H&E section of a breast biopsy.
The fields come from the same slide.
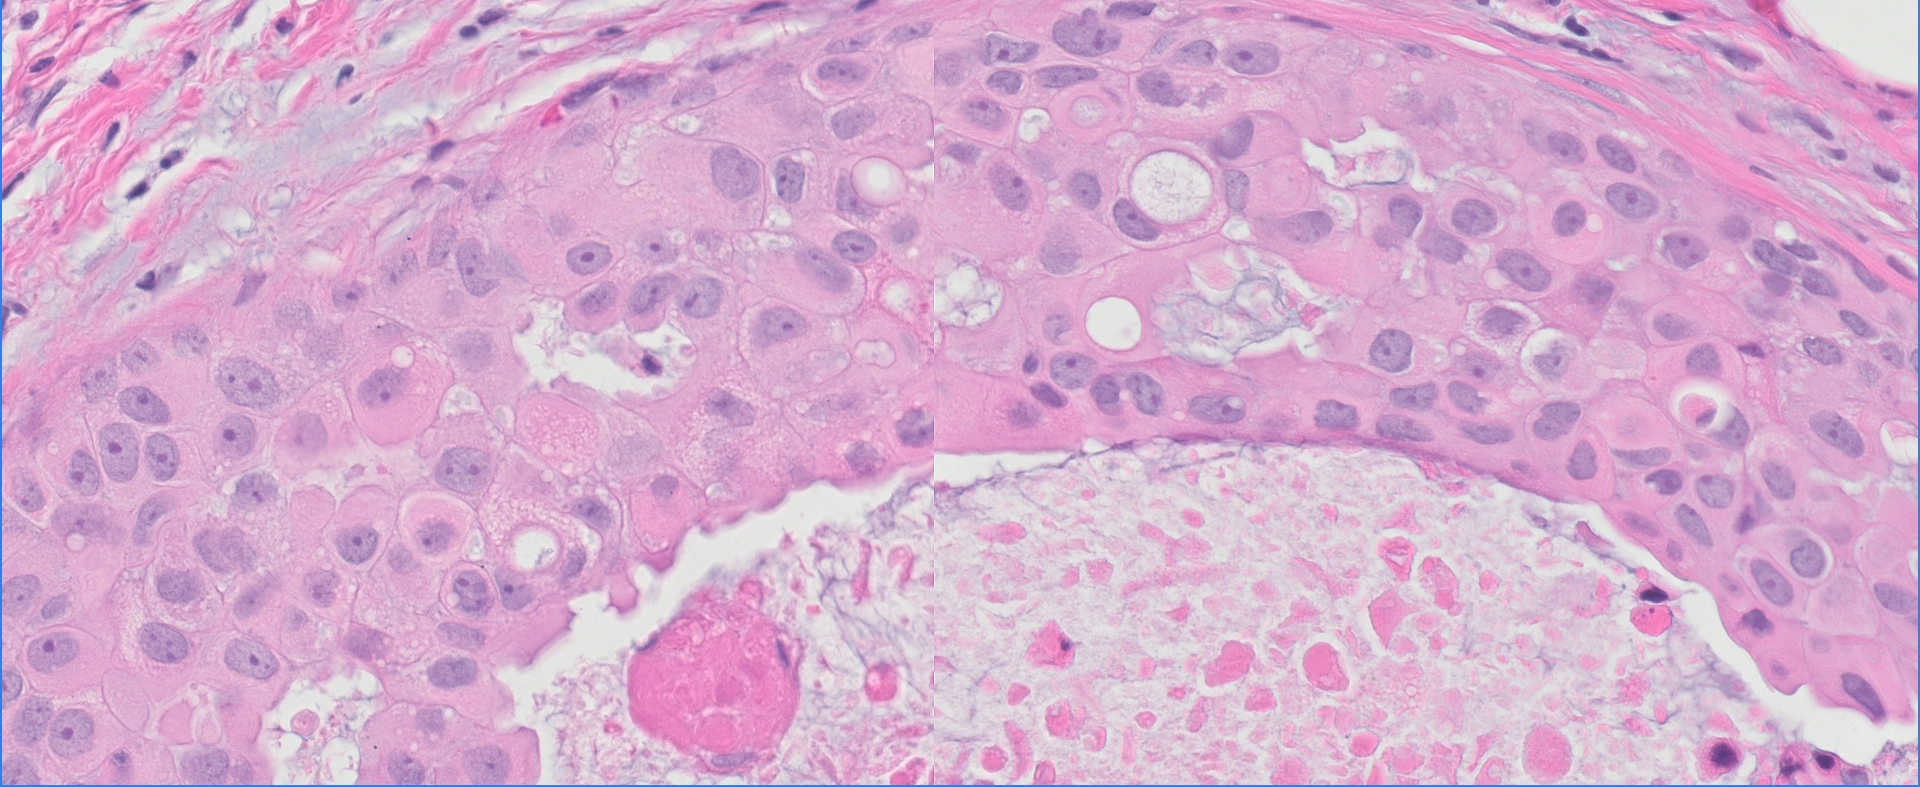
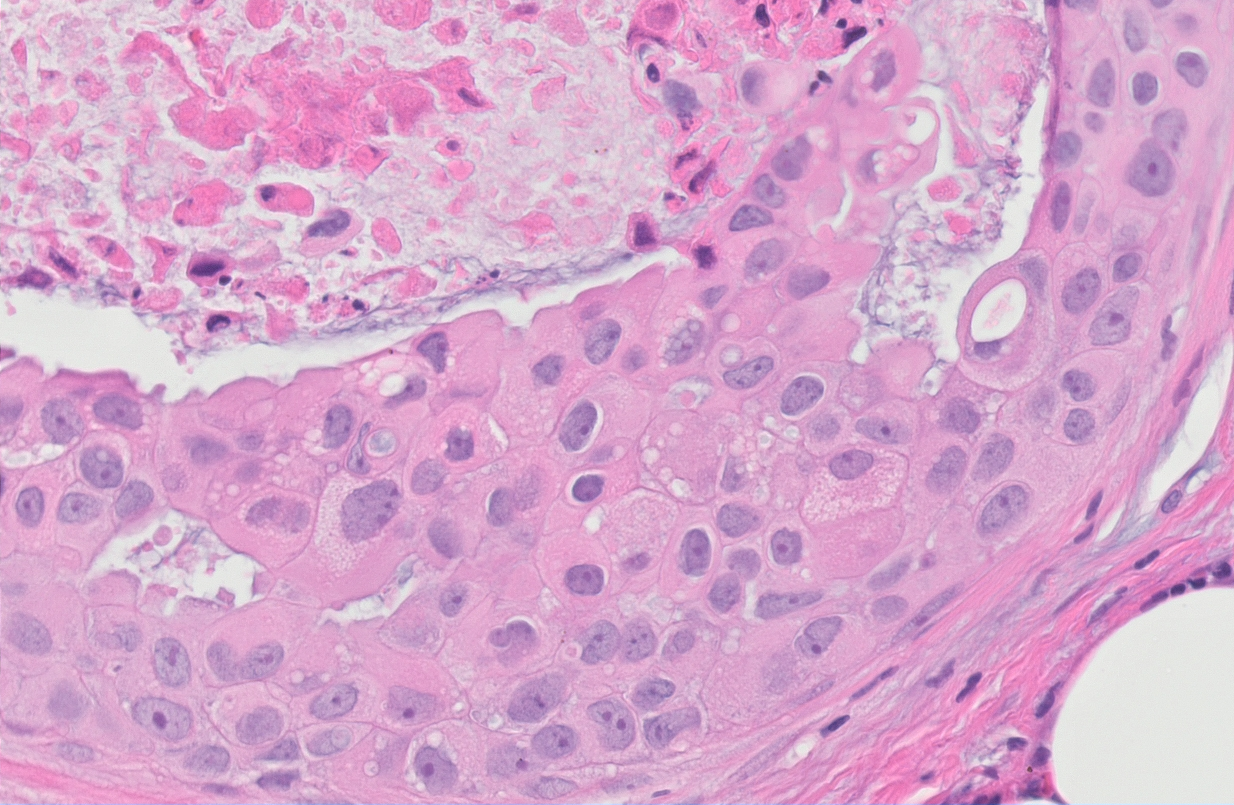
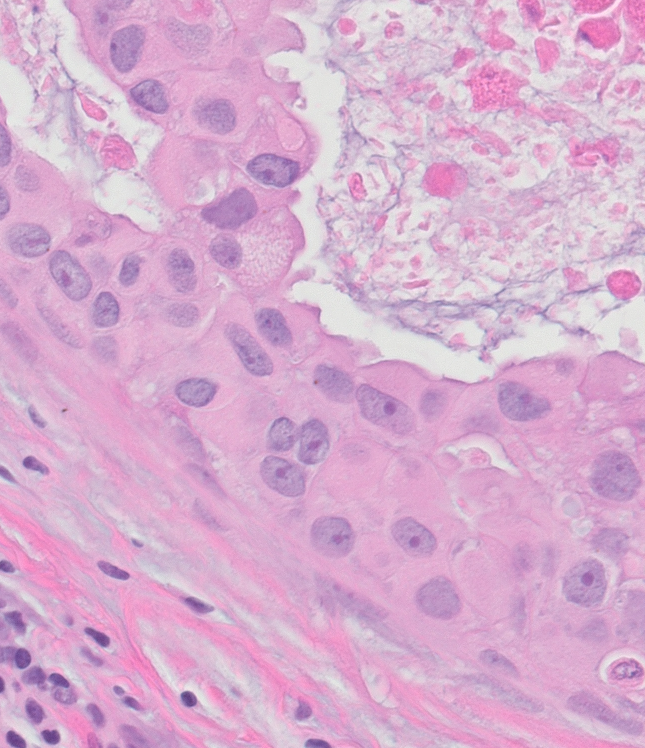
This is ductal carcinoma in situ, high grade.